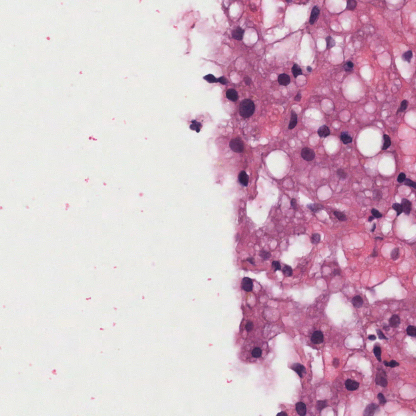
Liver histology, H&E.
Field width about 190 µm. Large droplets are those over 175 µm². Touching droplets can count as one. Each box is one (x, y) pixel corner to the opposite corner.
Fat droplets take up about 7% of the tissue in this field, only small droplets, about 30 in all.